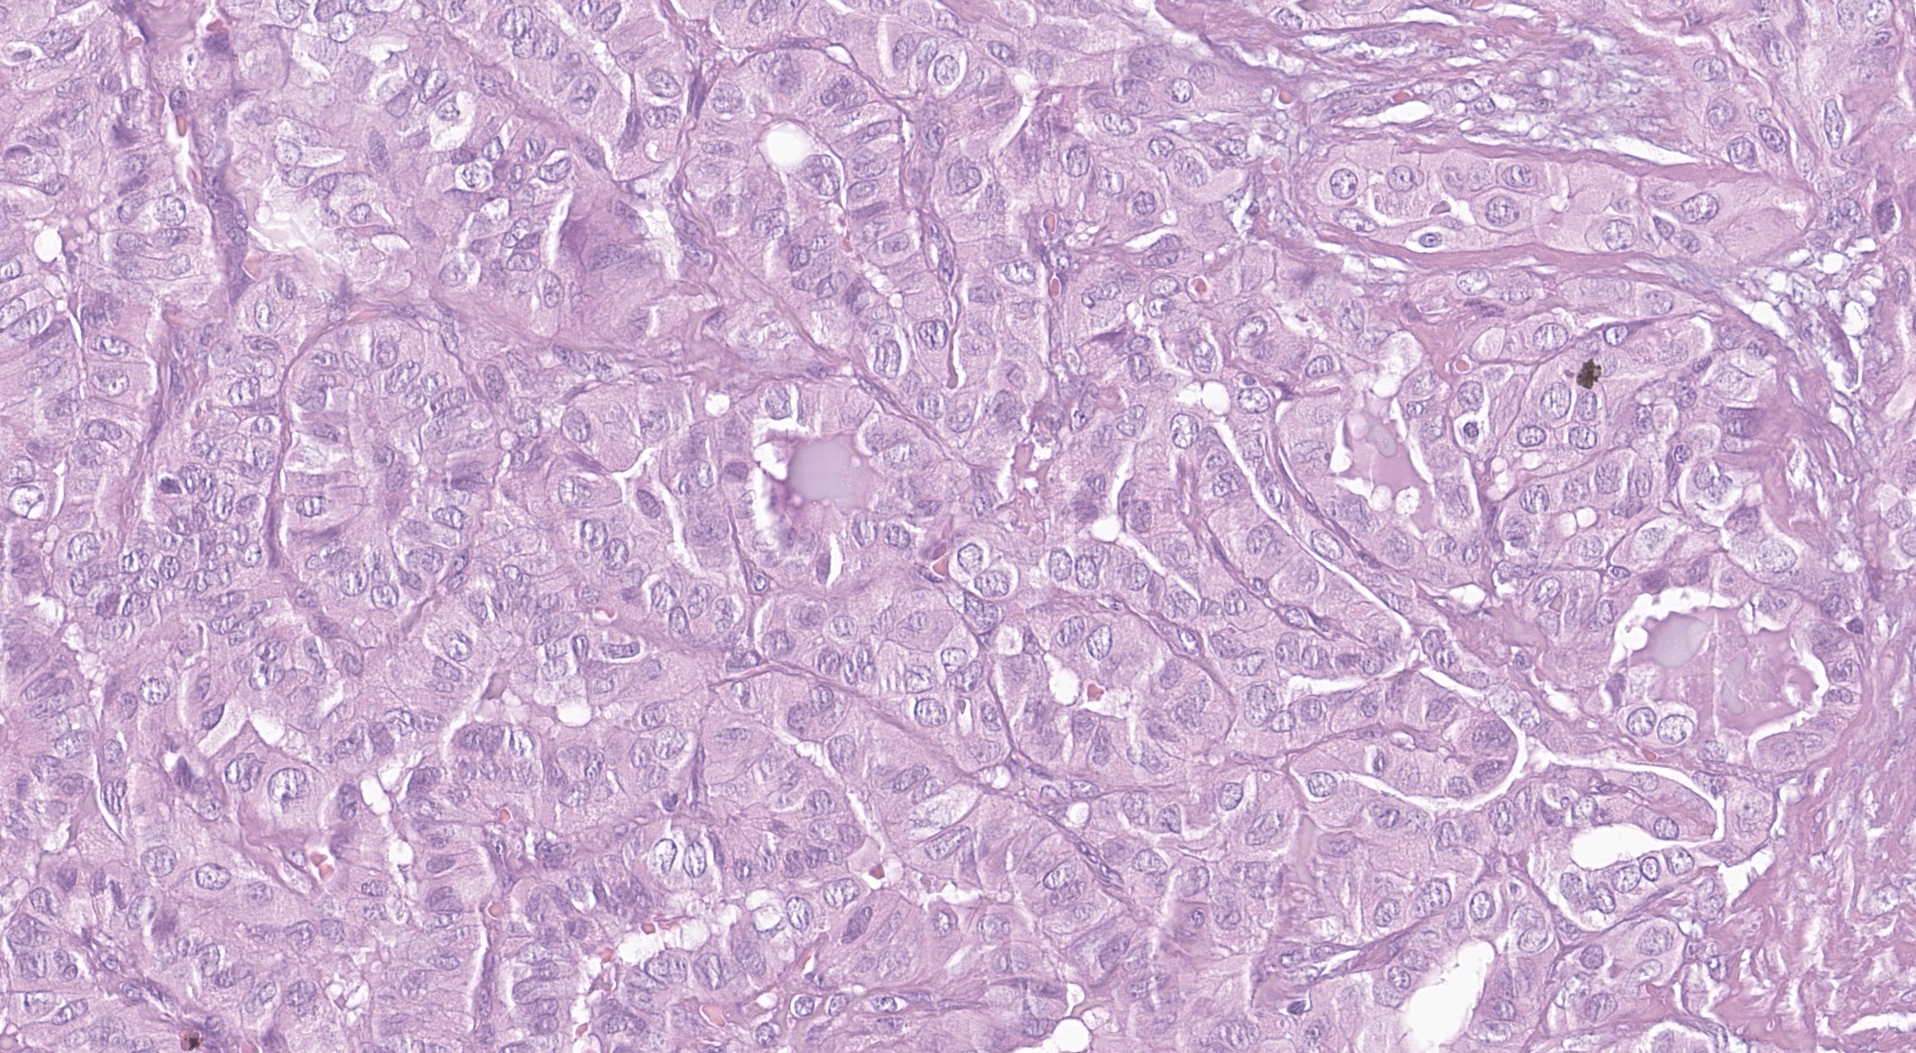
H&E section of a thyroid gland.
Impression: features of papillary thyroid carcinoma (PTC).